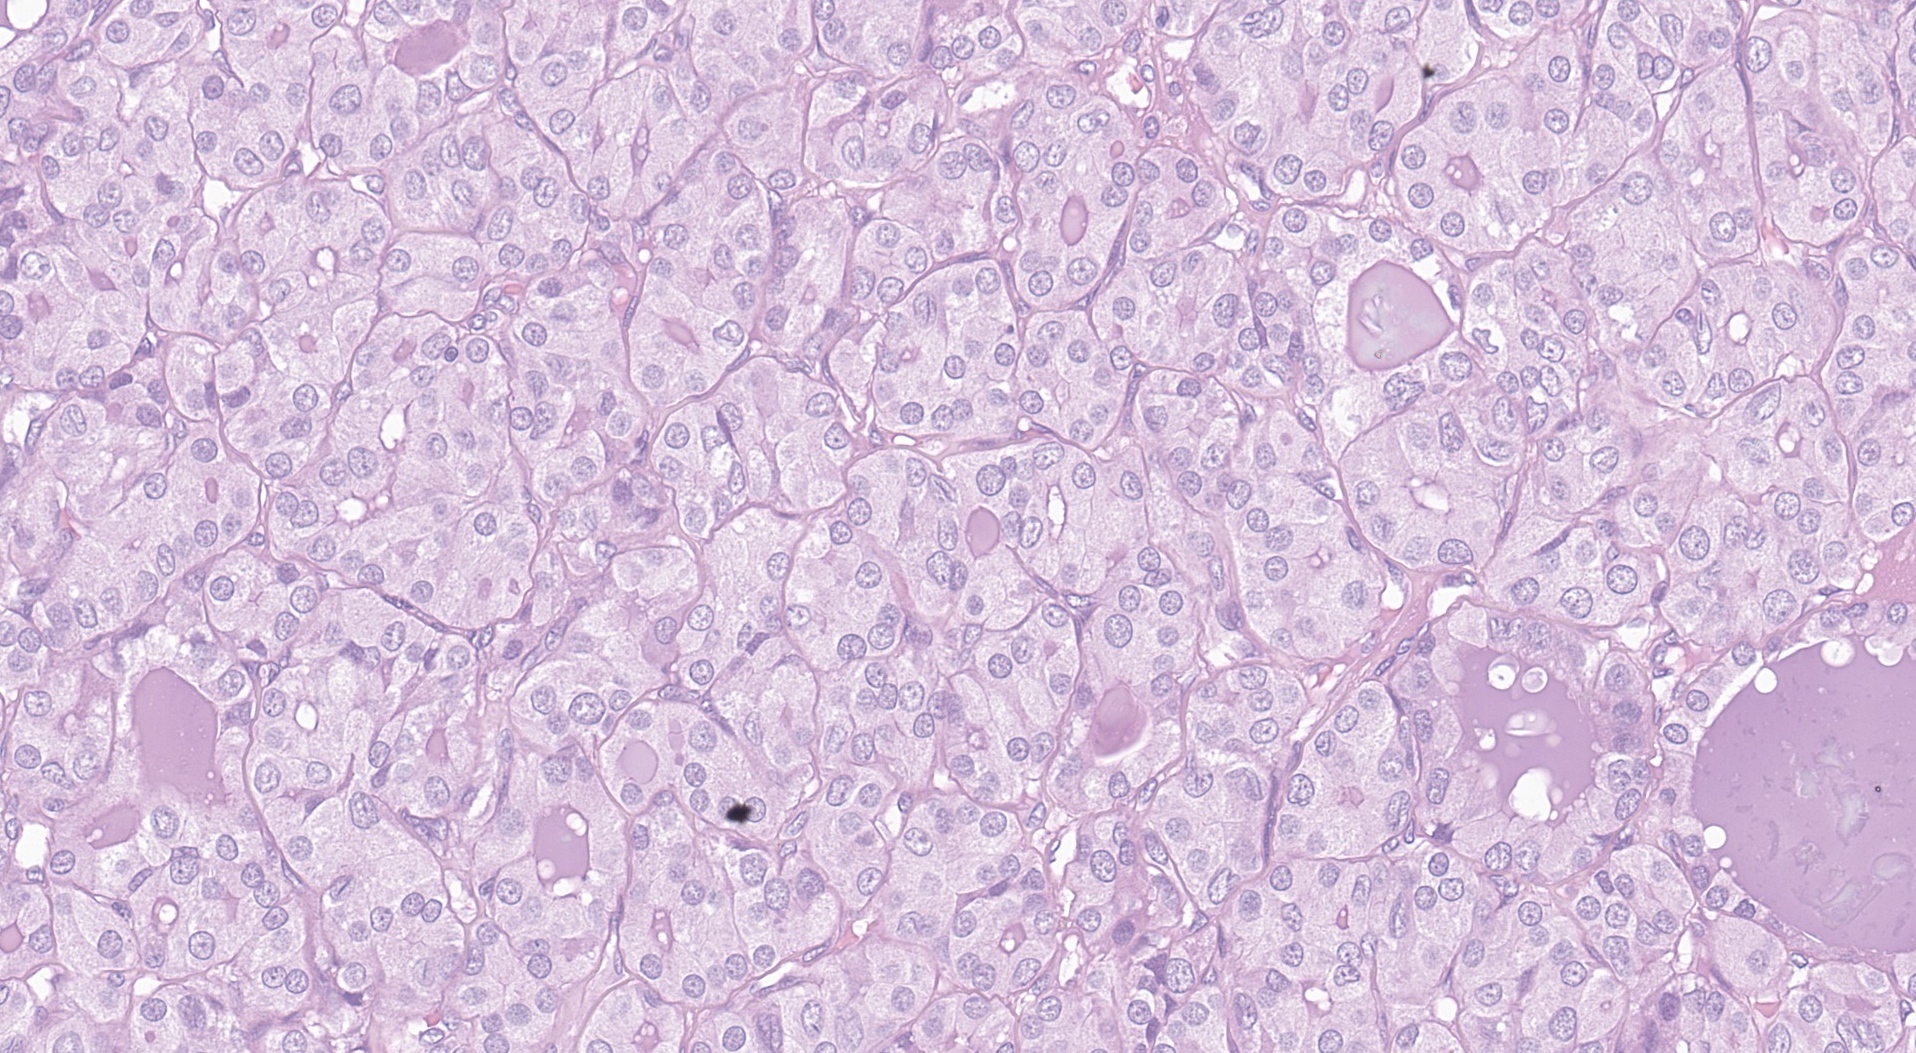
Histology of the thyroid, H&E, 40x.
The findings are consistent with papillary carcinoma of the thyroid.